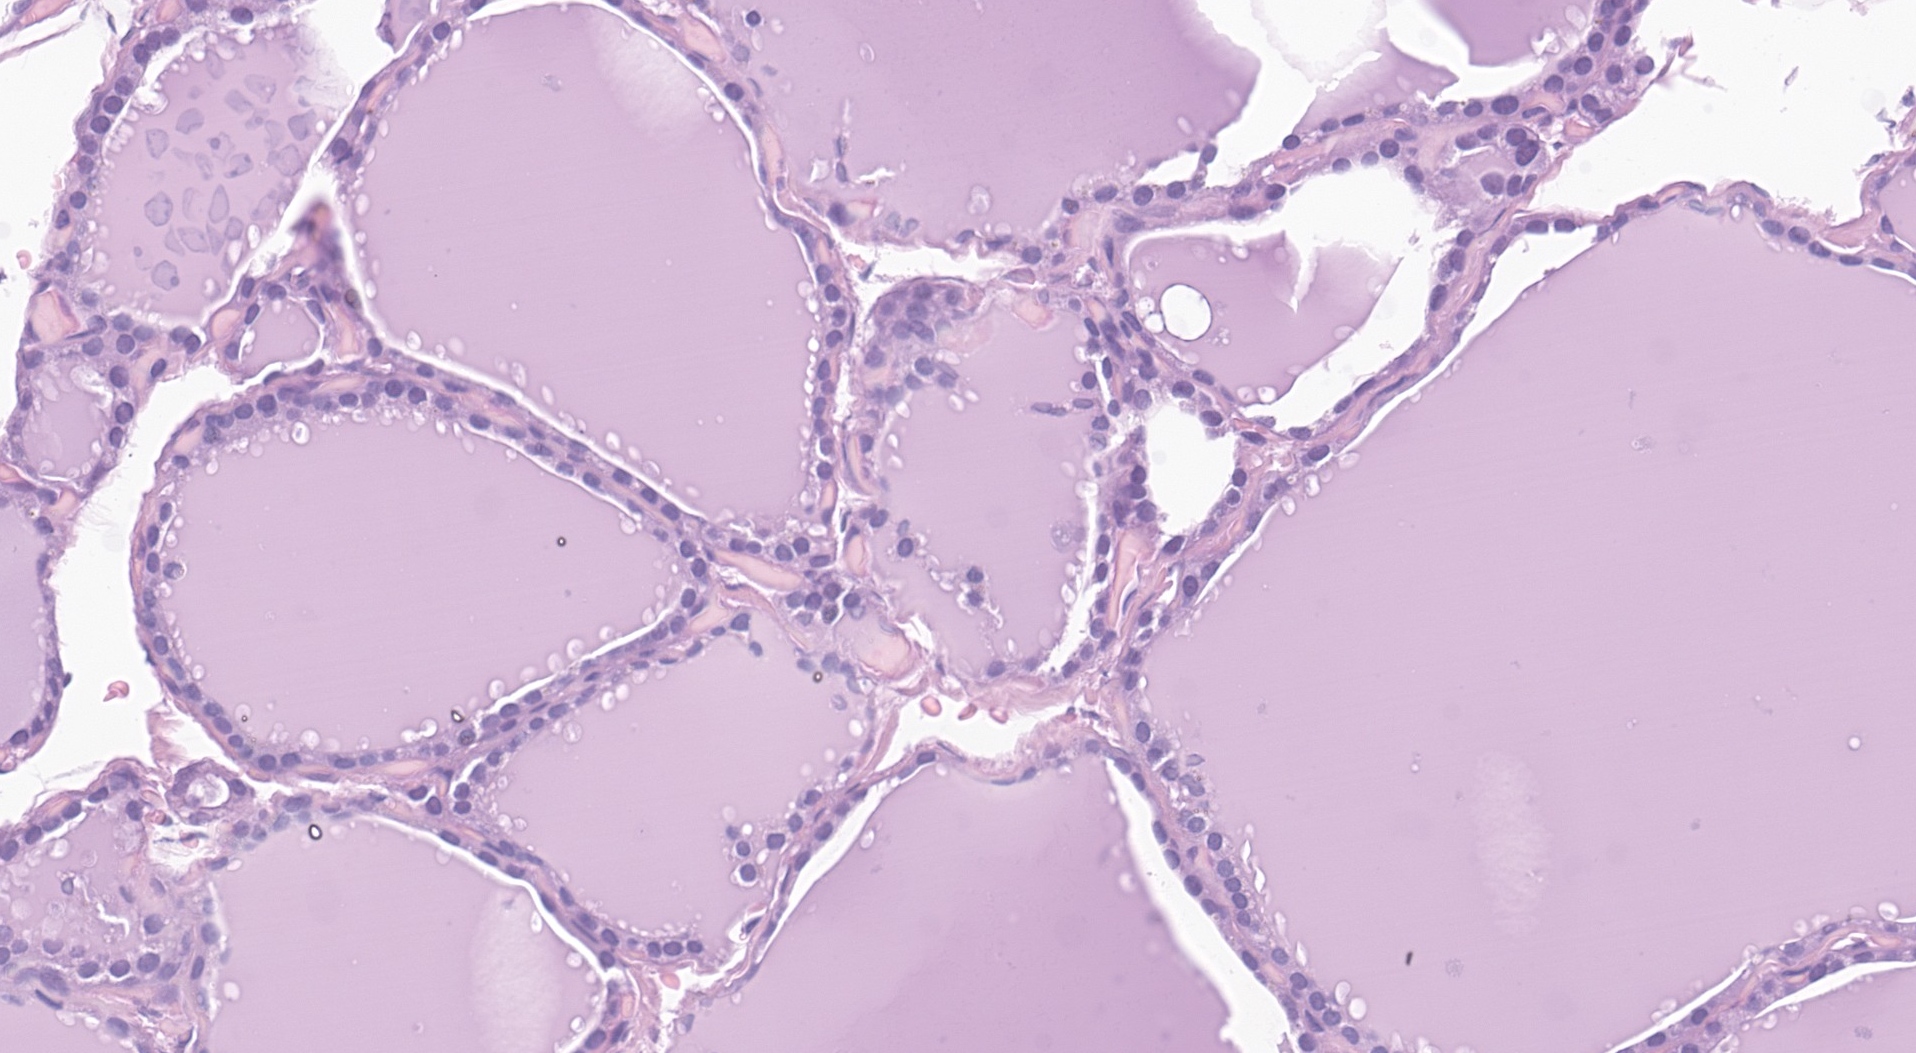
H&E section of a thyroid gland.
Features of papillary thyroid carcinoma are not seen.